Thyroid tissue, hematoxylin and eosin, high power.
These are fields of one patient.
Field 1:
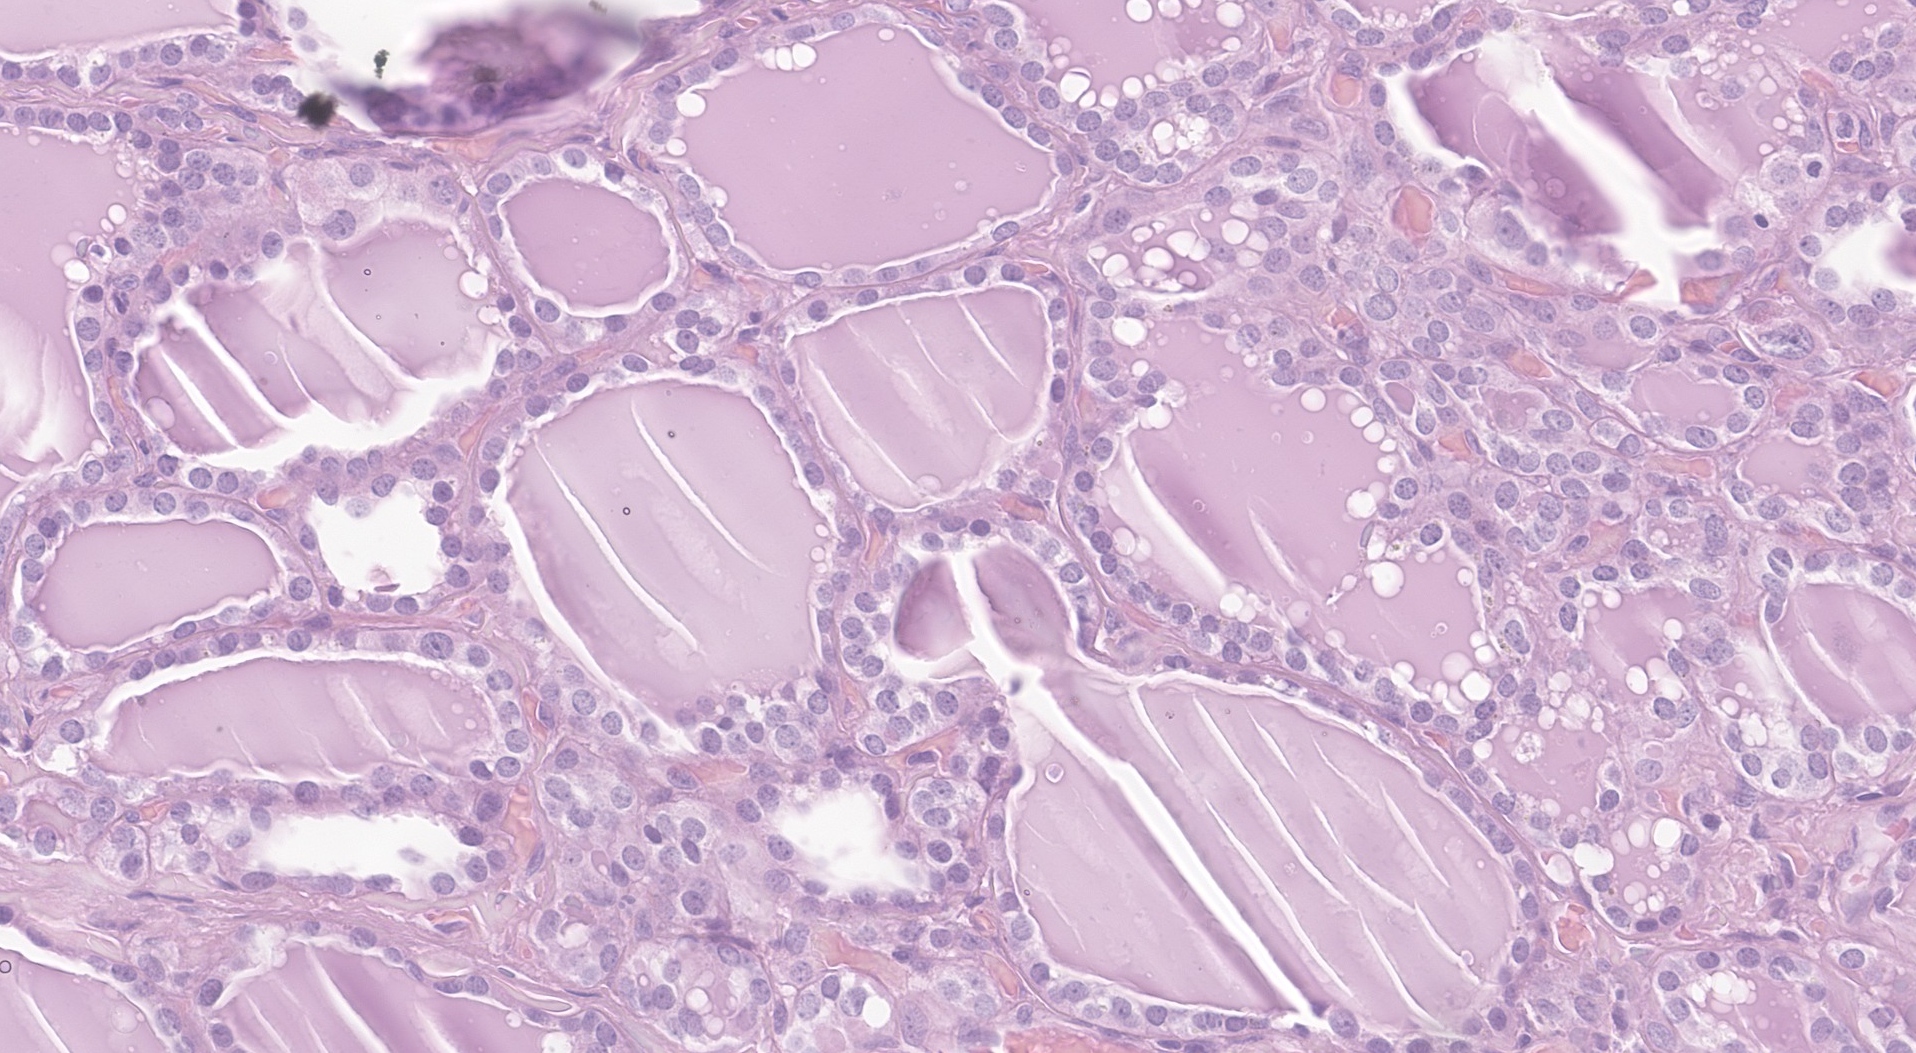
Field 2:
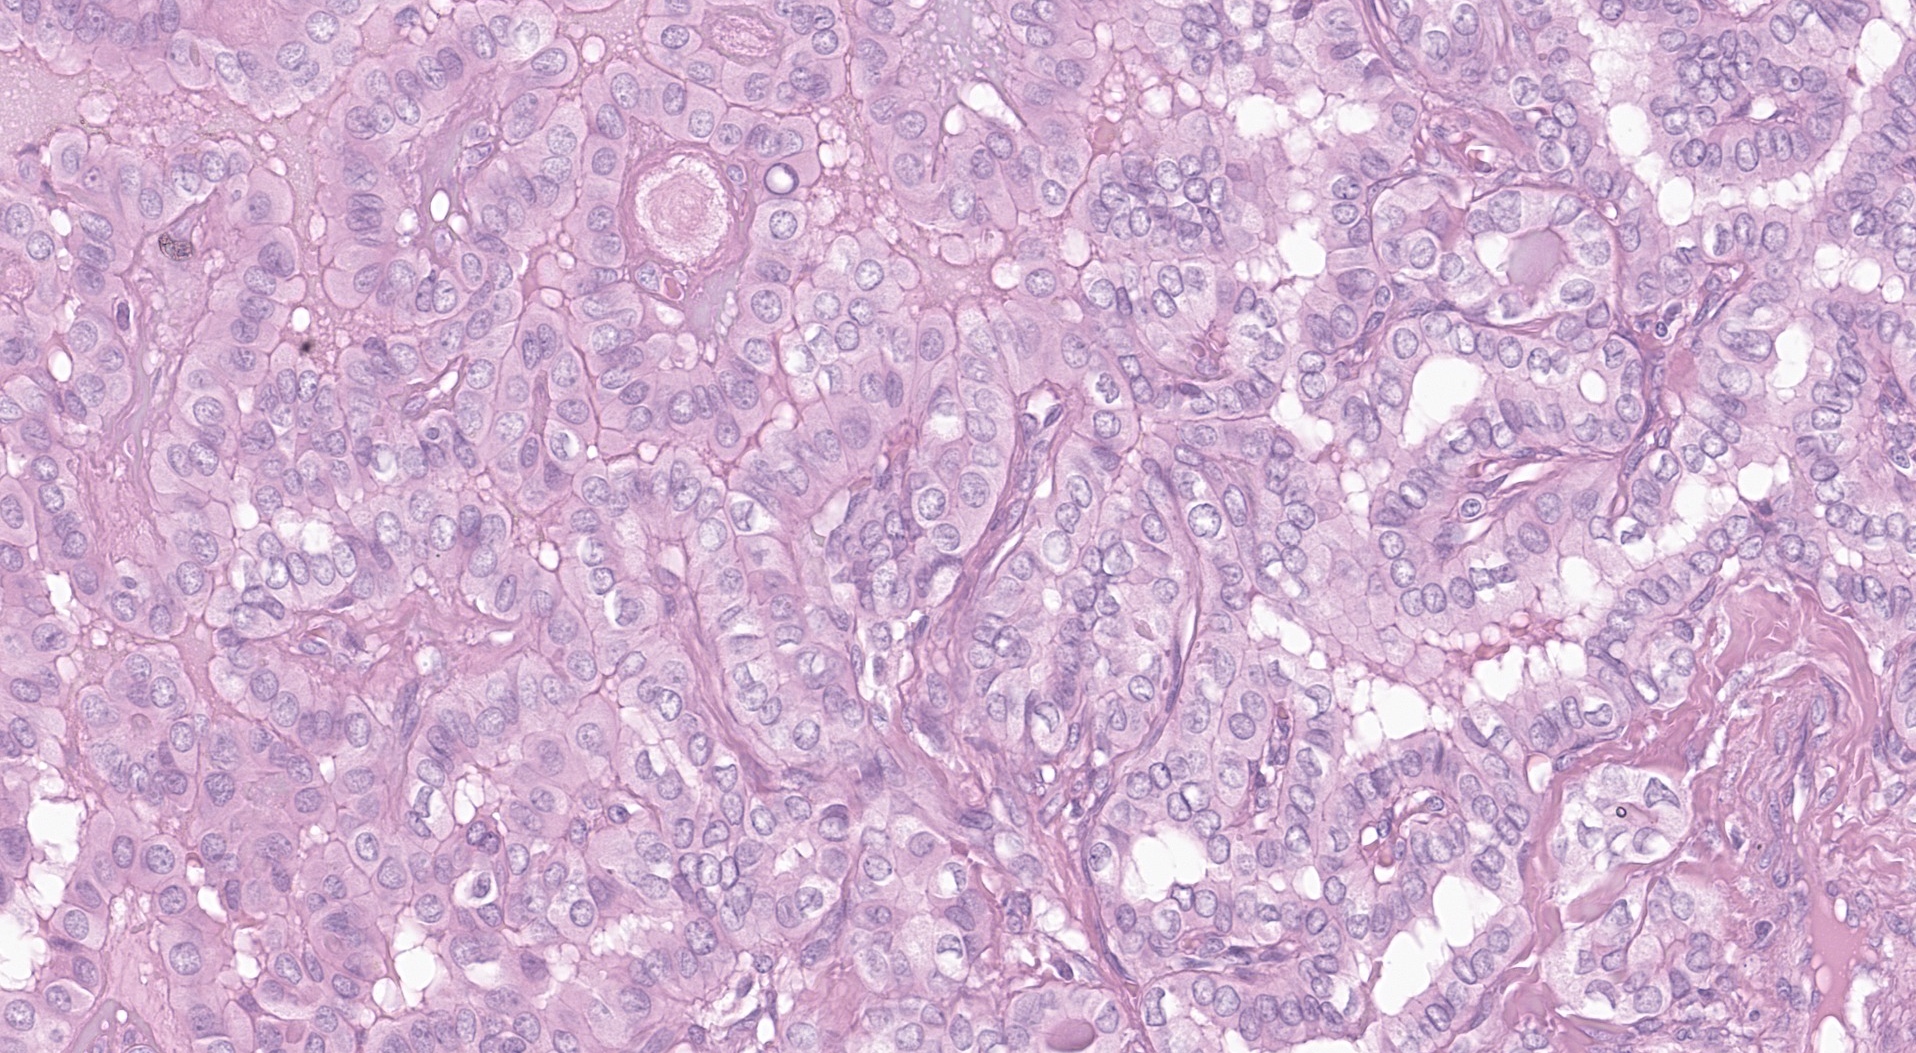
Field 1: no features of papillary thyroid carcinoma.
Field 2: features of papillary thyroid carcinoma.